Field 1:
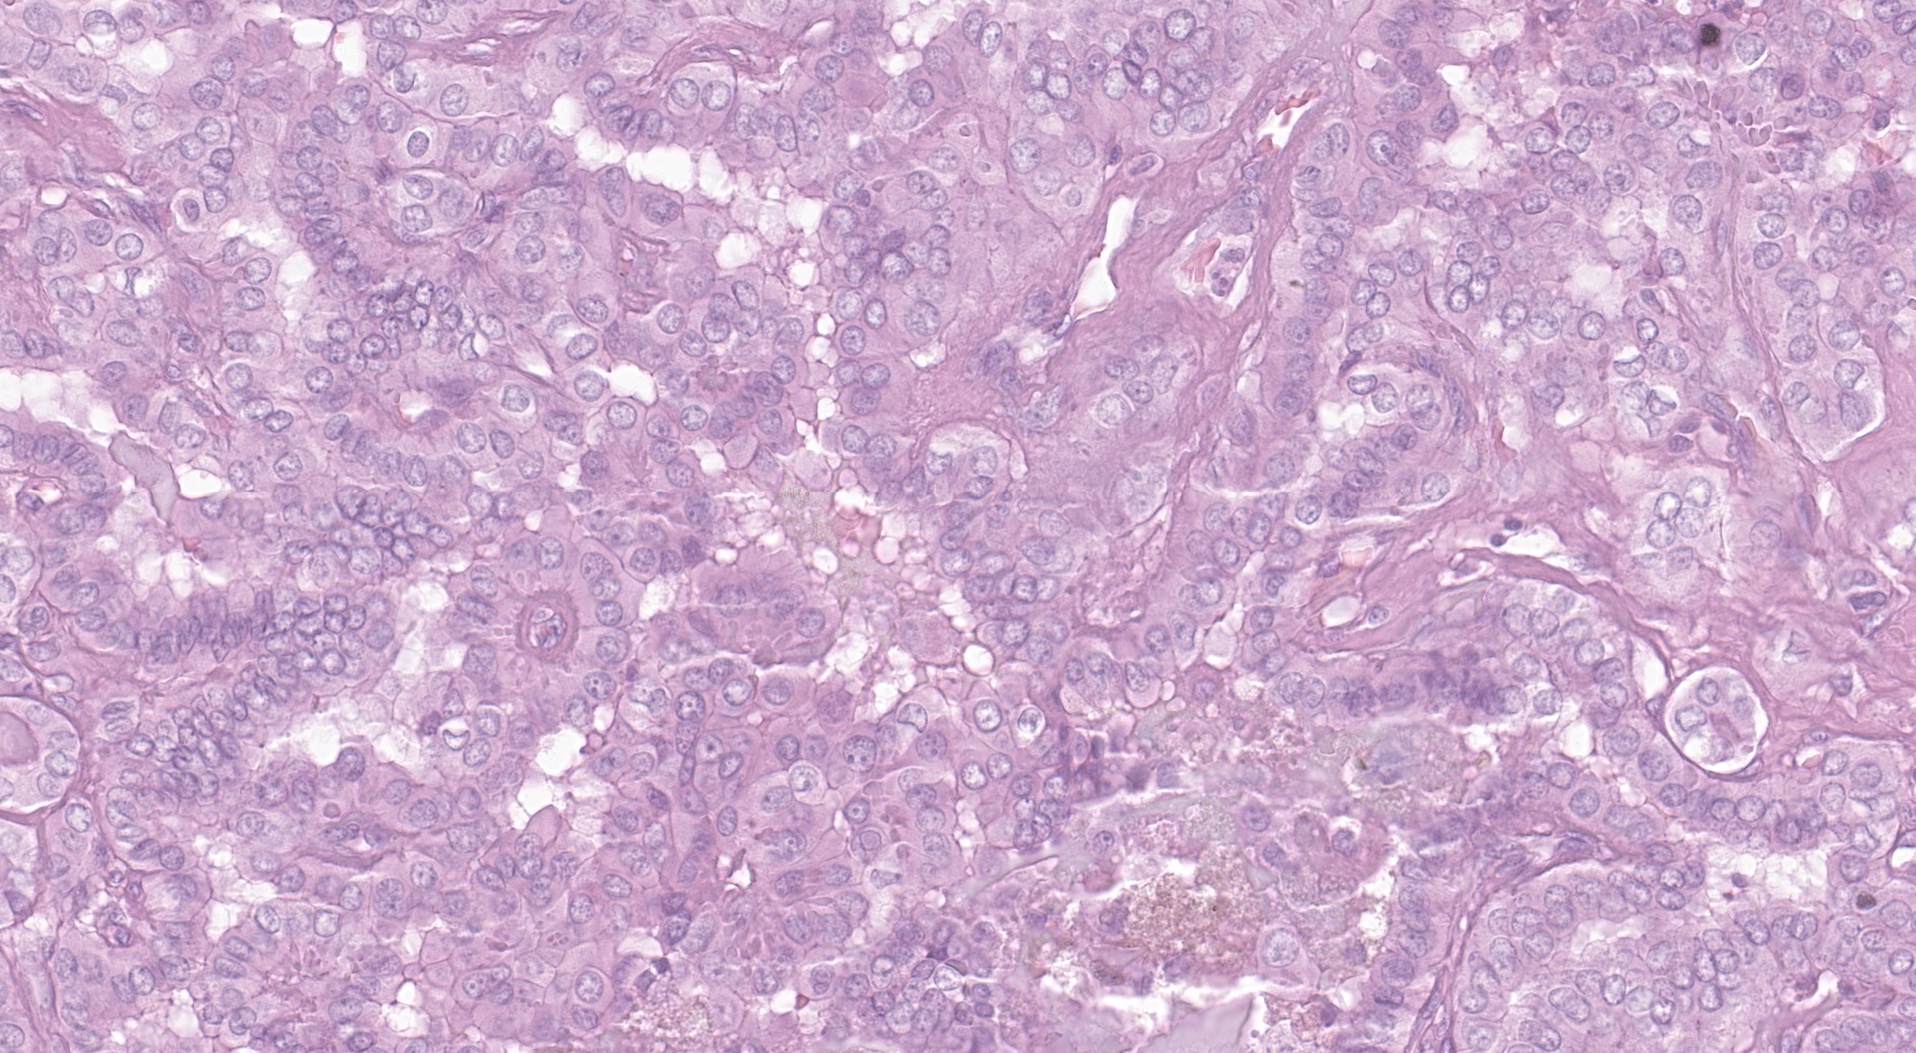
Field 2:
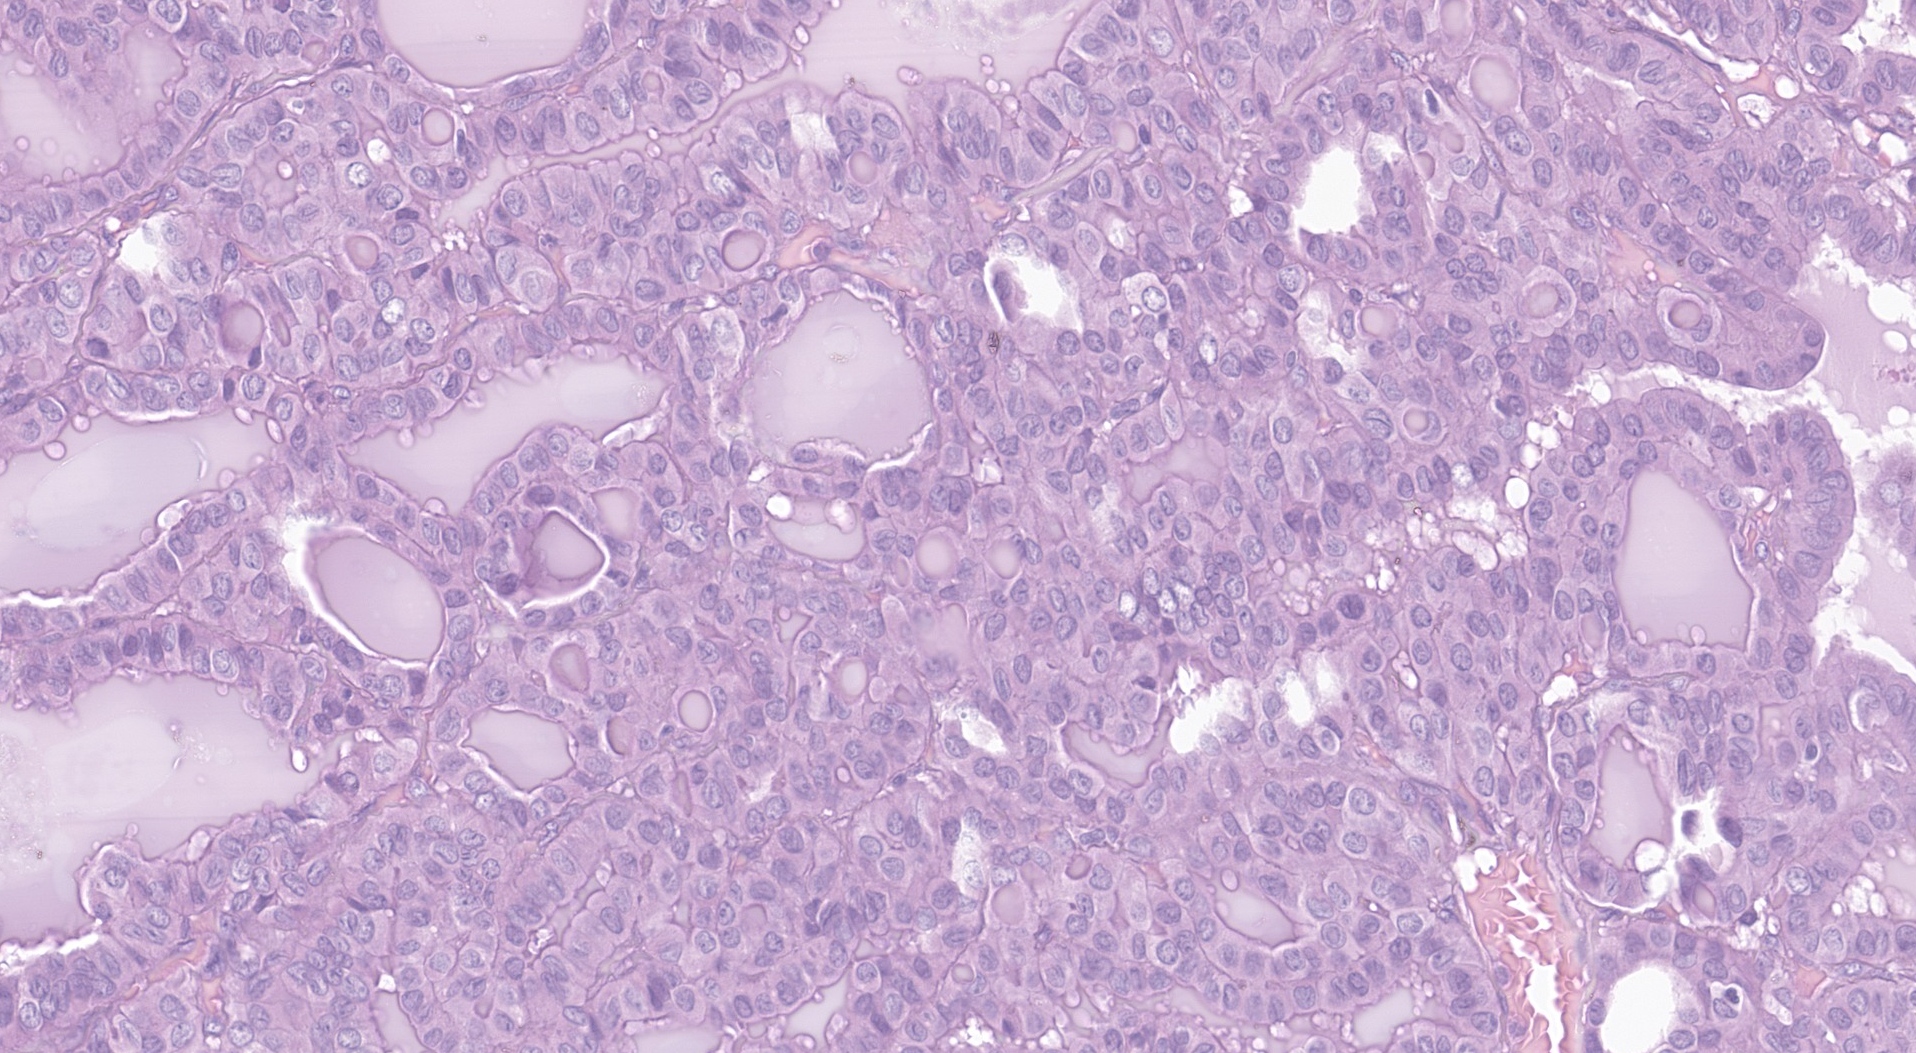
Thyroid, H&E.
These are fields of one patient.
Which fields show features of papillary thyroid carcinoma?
Fields 1 and 2.